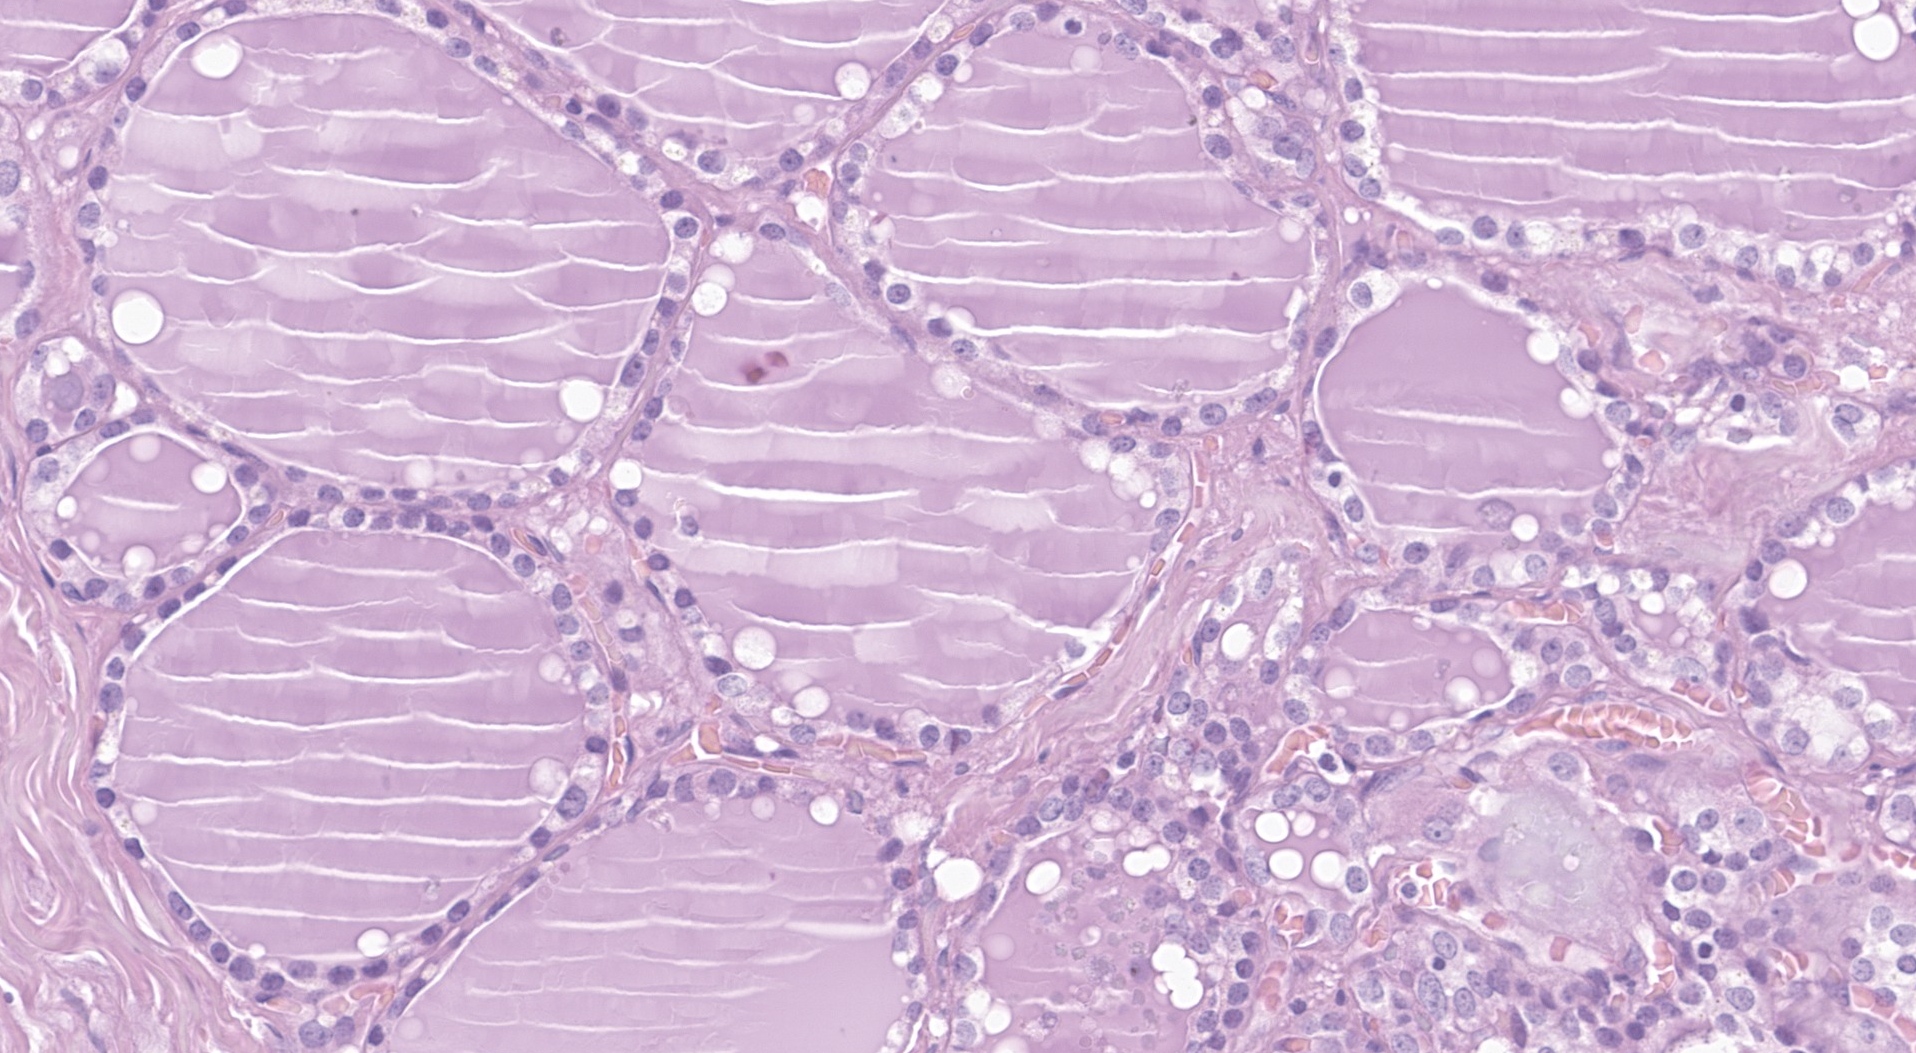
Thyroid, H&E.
Microscopy: thyroid tissue without features of papillary carcinoma.